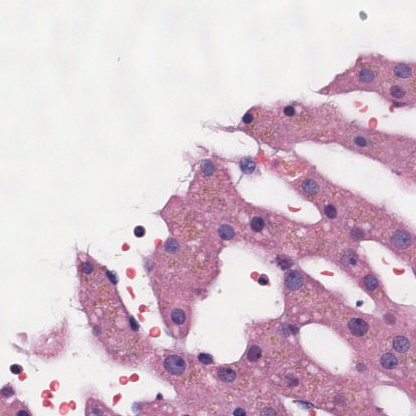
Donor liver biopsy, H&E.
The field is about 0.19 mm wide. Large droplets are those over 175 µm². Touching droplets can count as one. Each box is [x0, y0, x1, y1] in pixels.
Fat droplets take up about 0.5% of the tissue in this field, only small droplets, 8 in all.